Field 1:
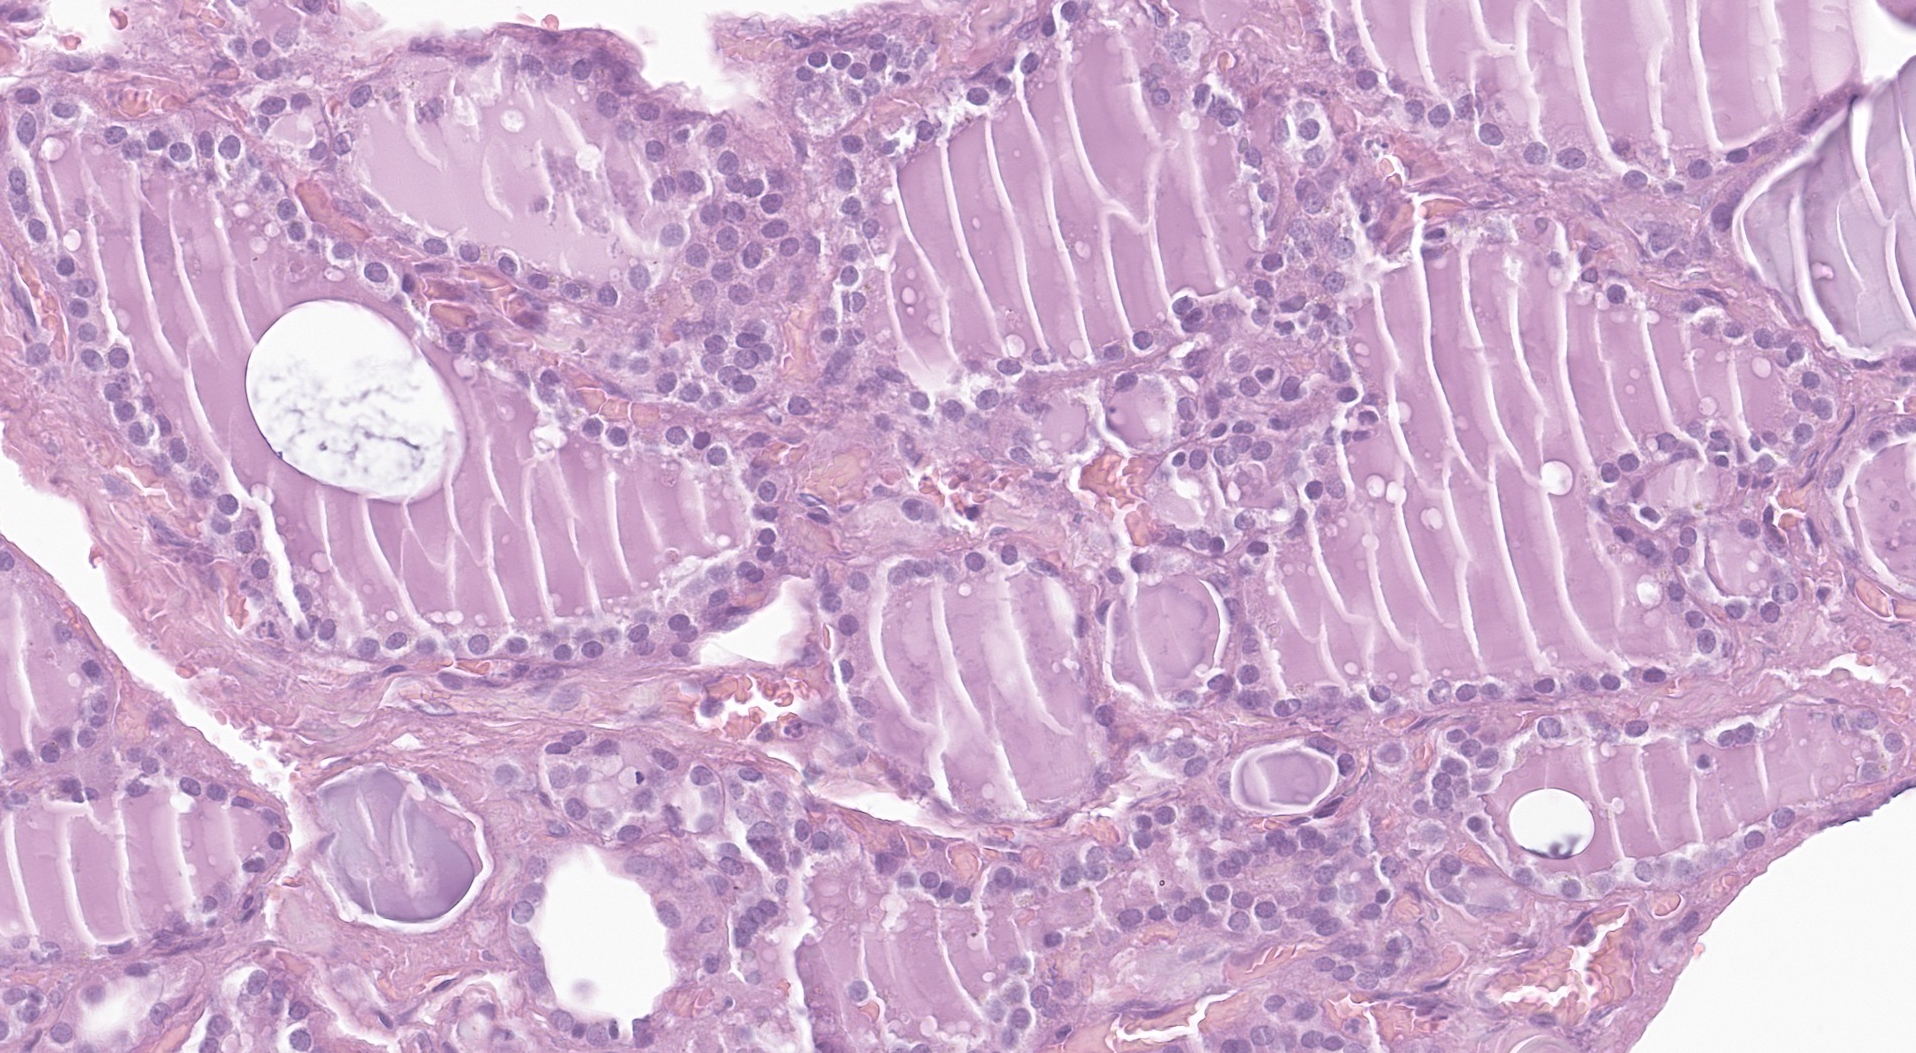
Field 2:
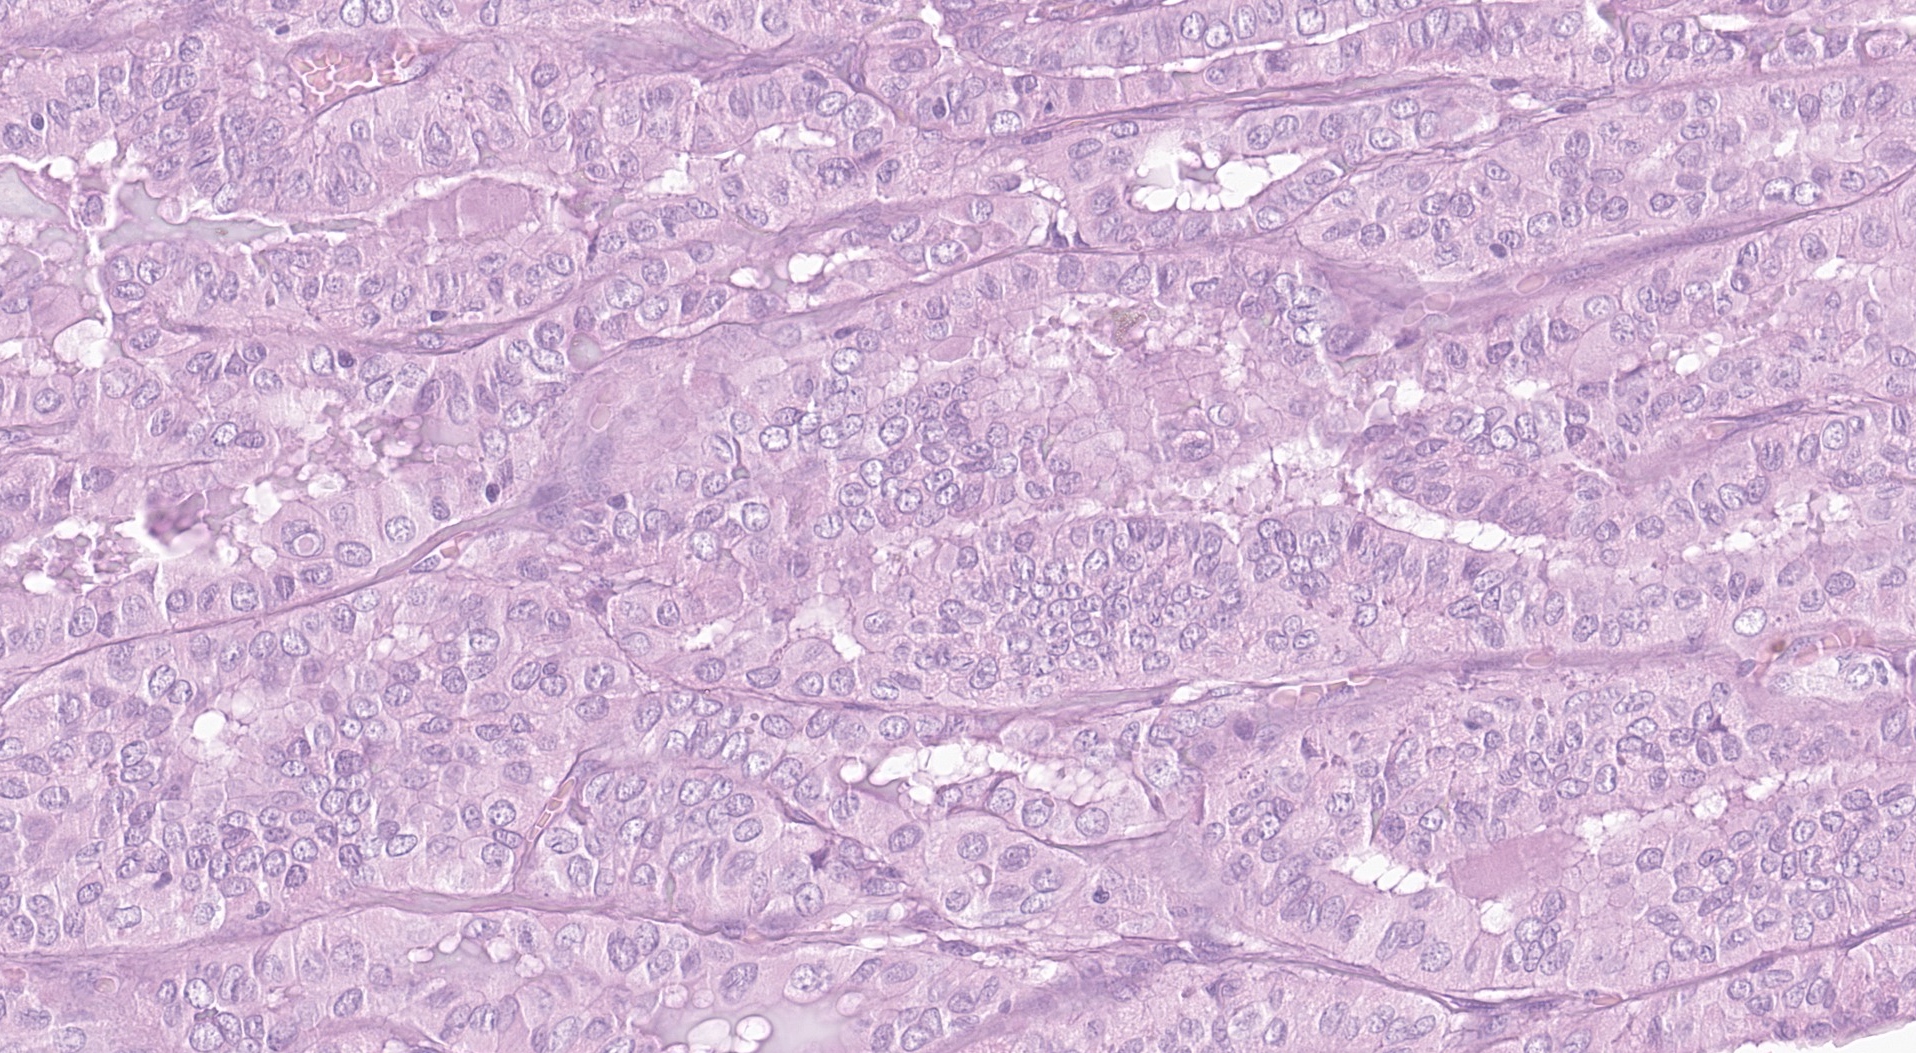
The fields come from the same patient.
Thyroid tissue, hematoxylin and eosin, high power.
Field 1: thyroid tissue without features of papillary carcinoma.
Field 2: features of papillary thyroid carcinoma (PTC).